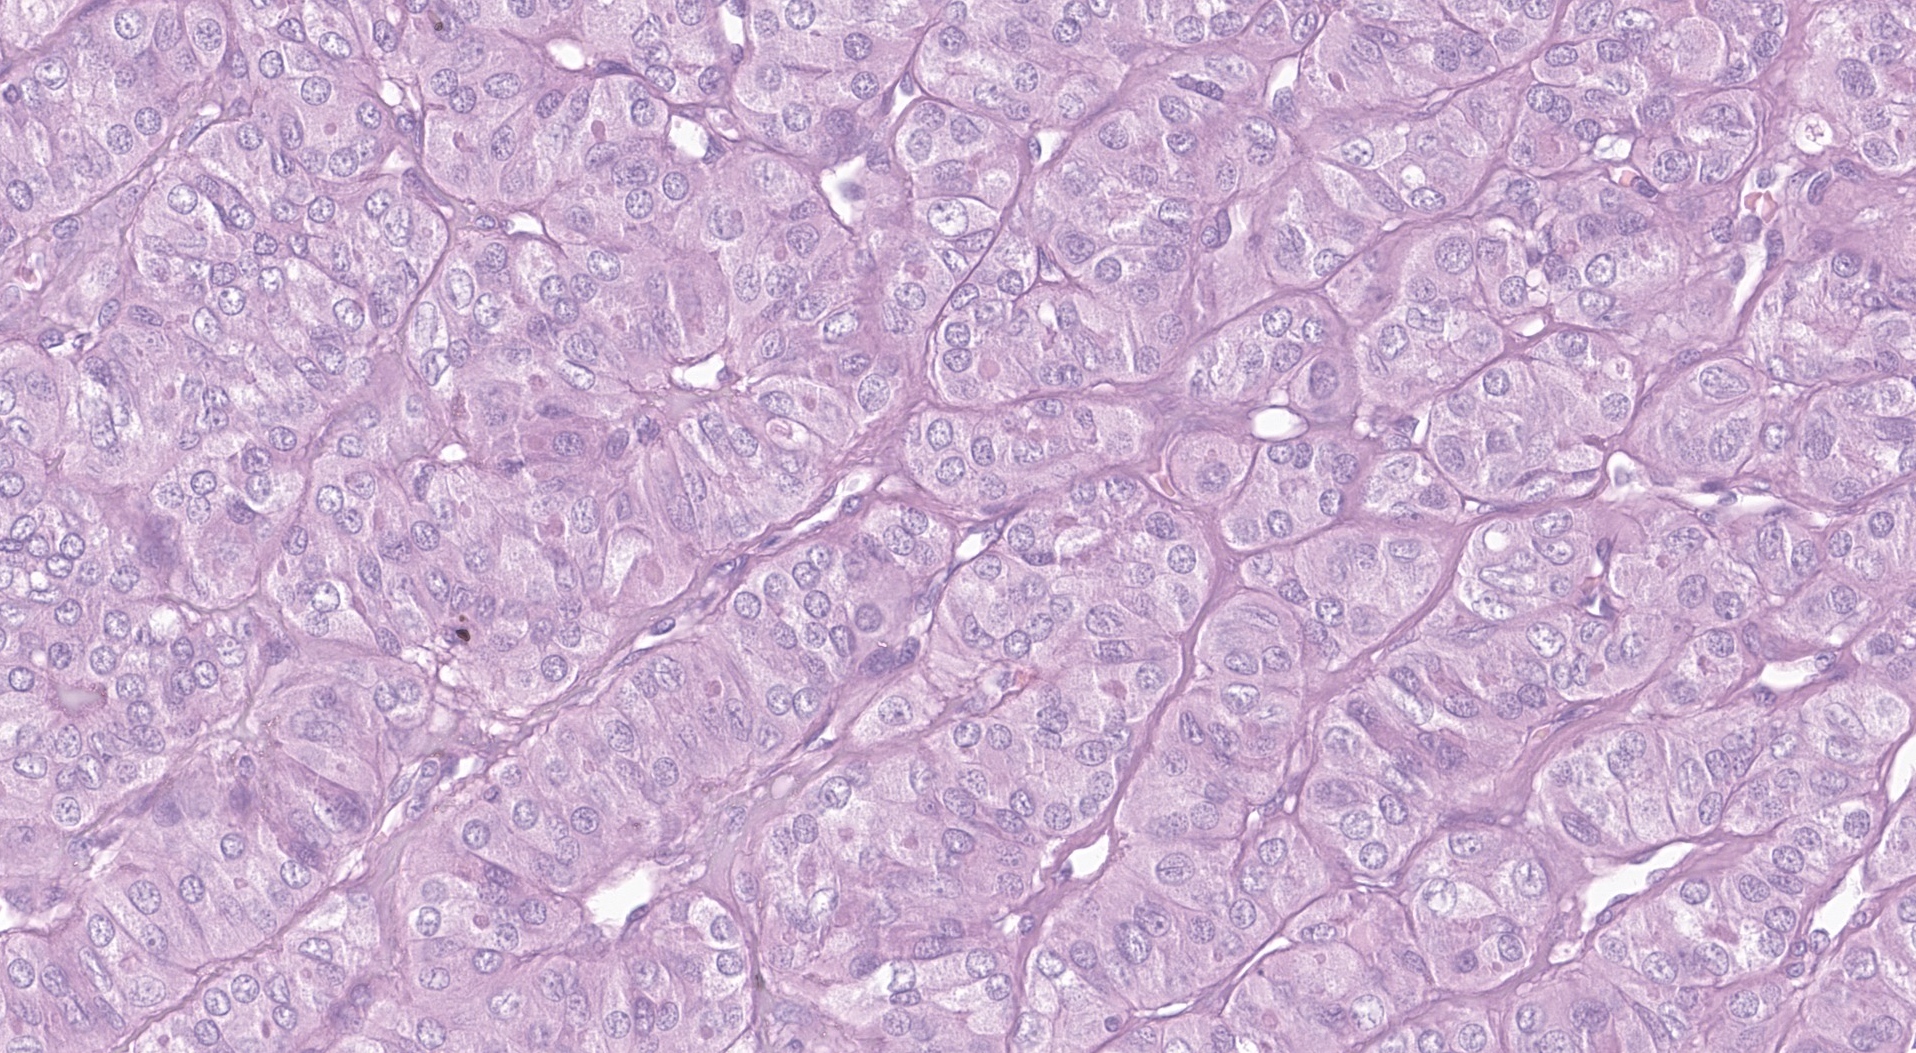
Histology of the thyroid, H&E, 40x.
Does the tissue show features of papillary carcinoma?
Yes. The findings are consistent with papillary carcinoma of the thyroid.